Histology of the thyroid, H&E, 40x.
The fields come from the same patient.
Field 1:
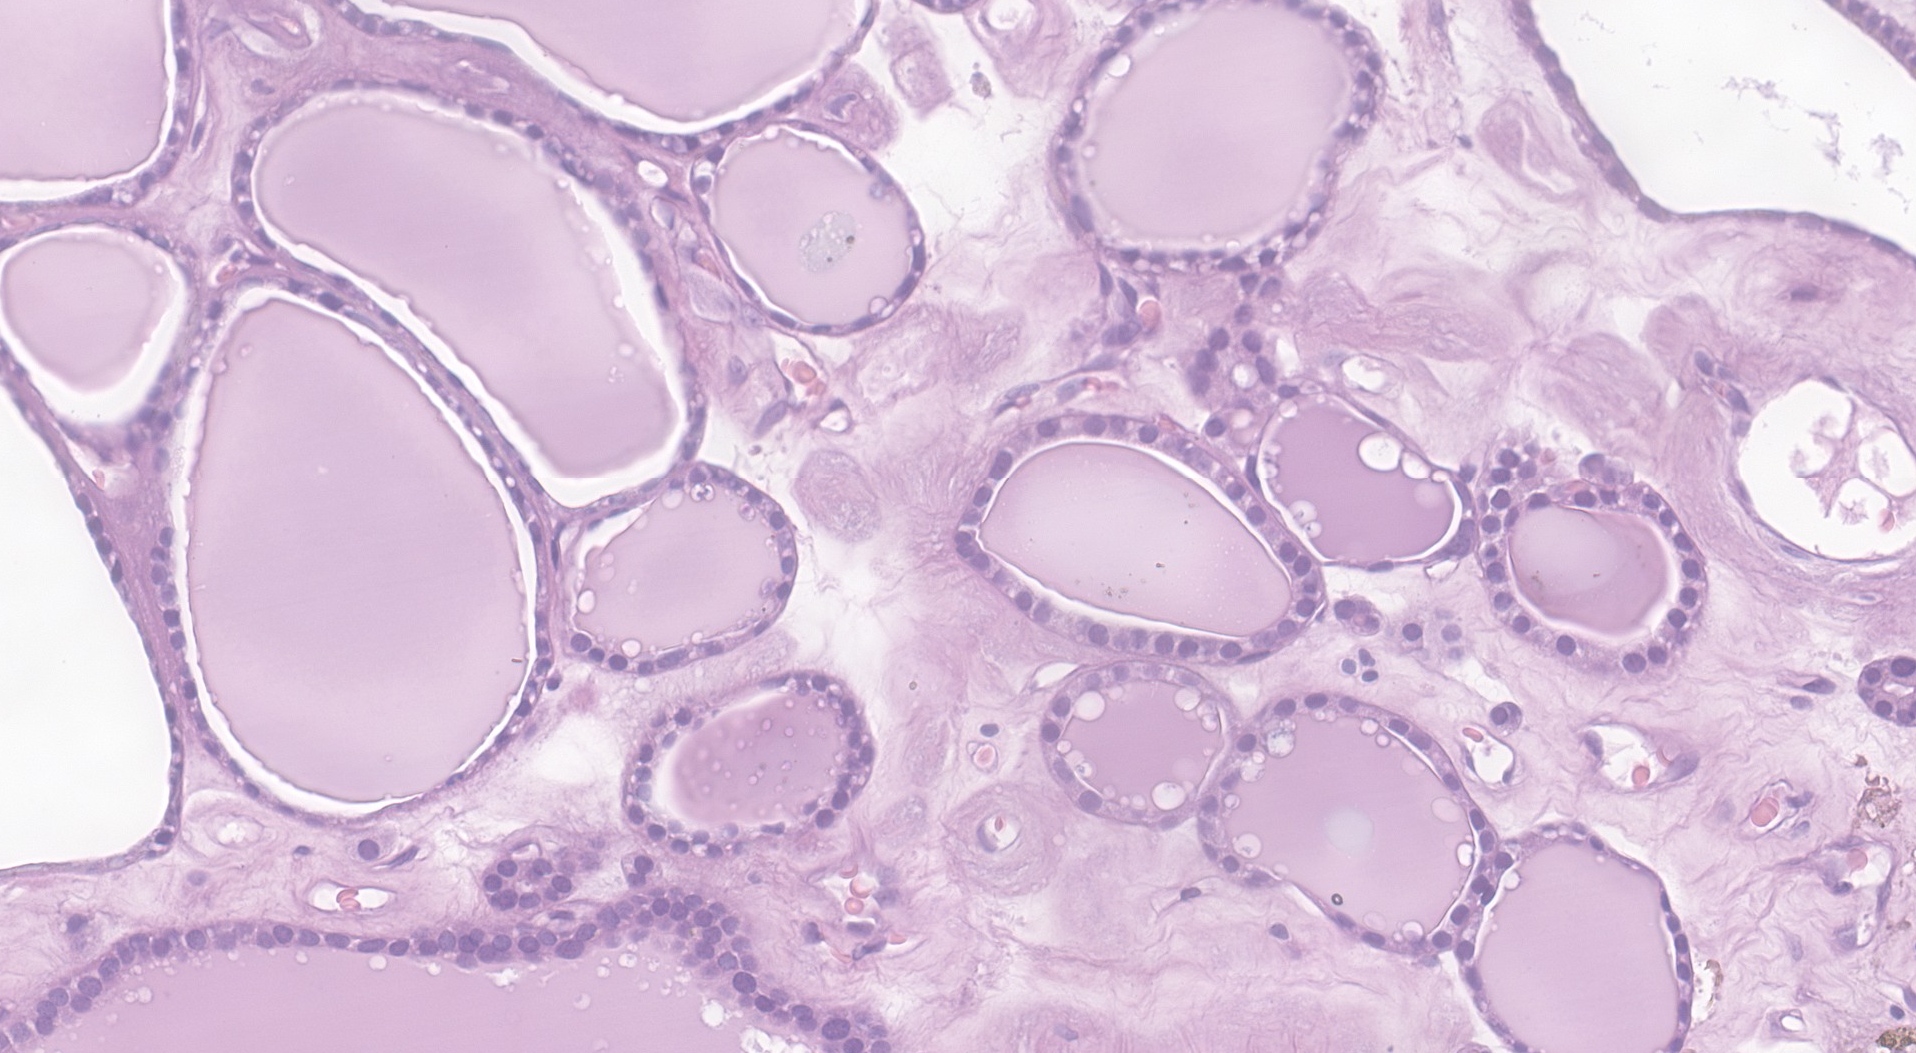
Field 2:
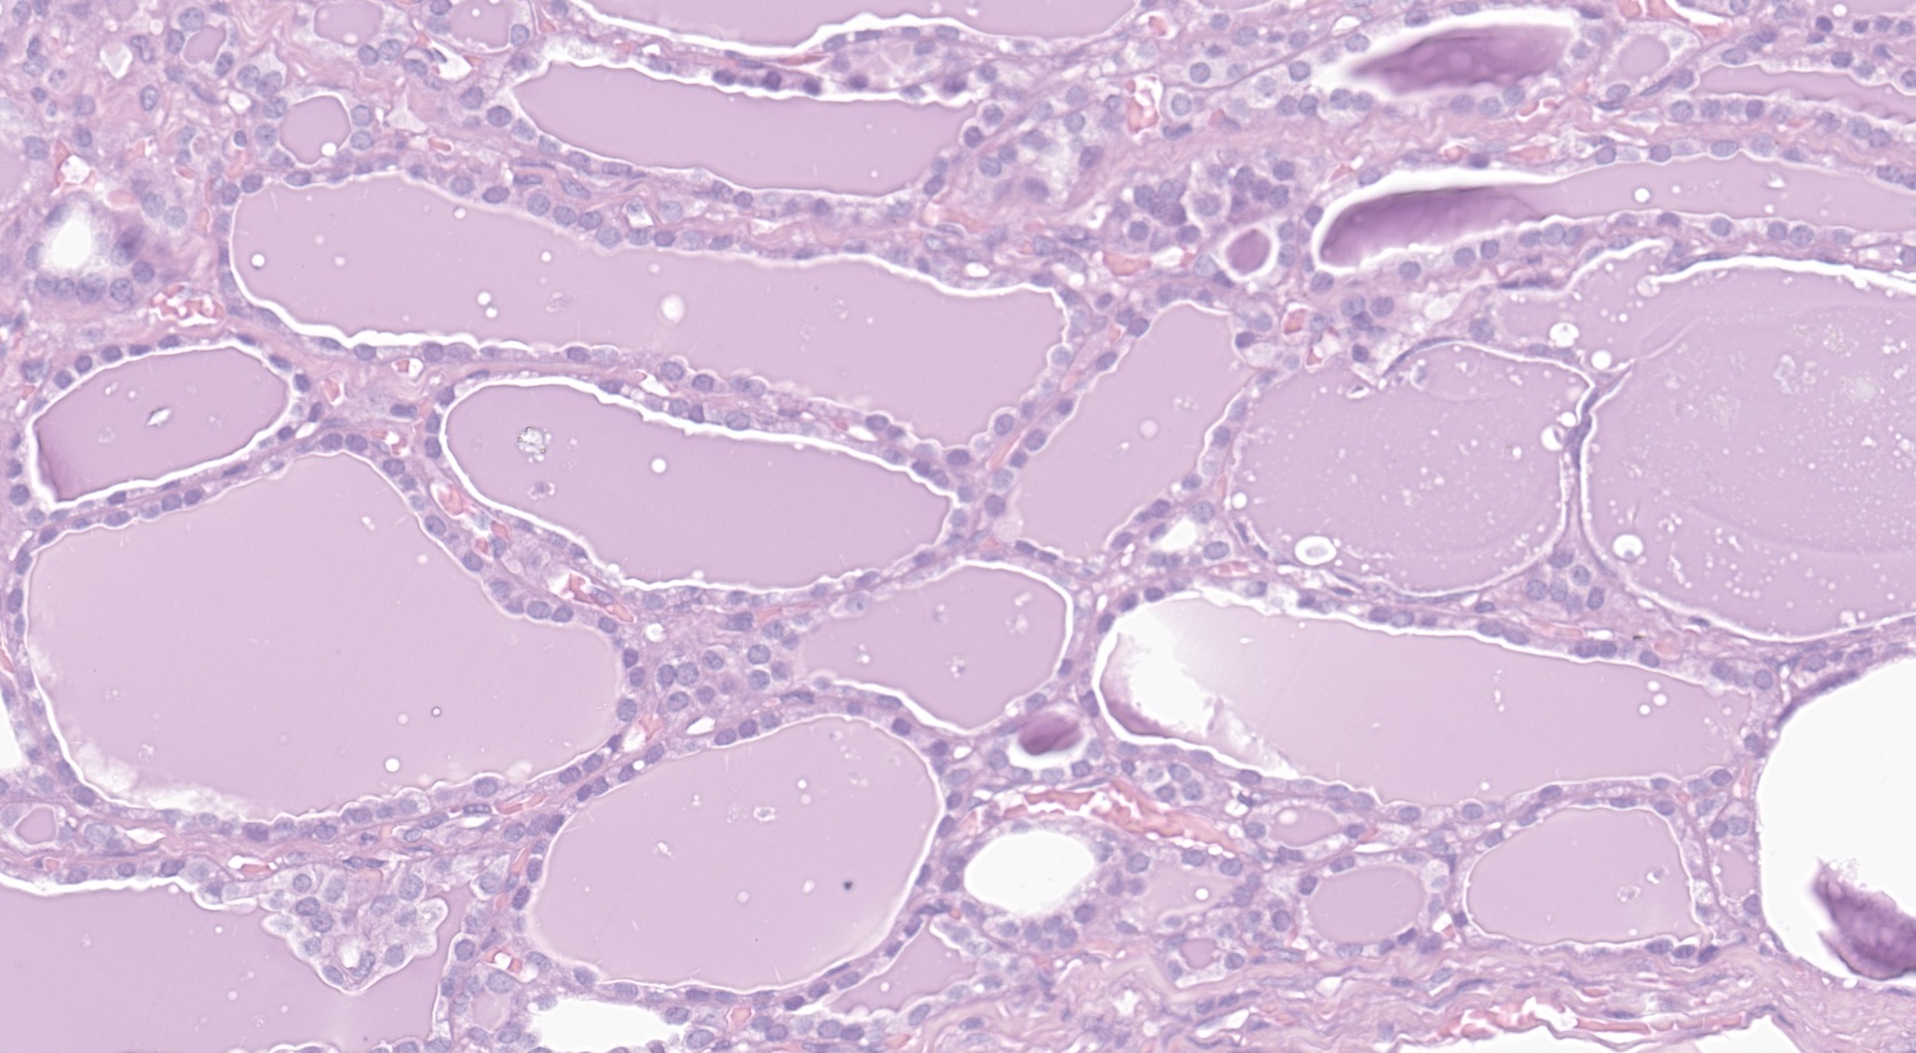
Field 1: thyroid tissue without features of papillary carcinoma.
Field 2: thyroid tissue without features of papillary carcinoma.